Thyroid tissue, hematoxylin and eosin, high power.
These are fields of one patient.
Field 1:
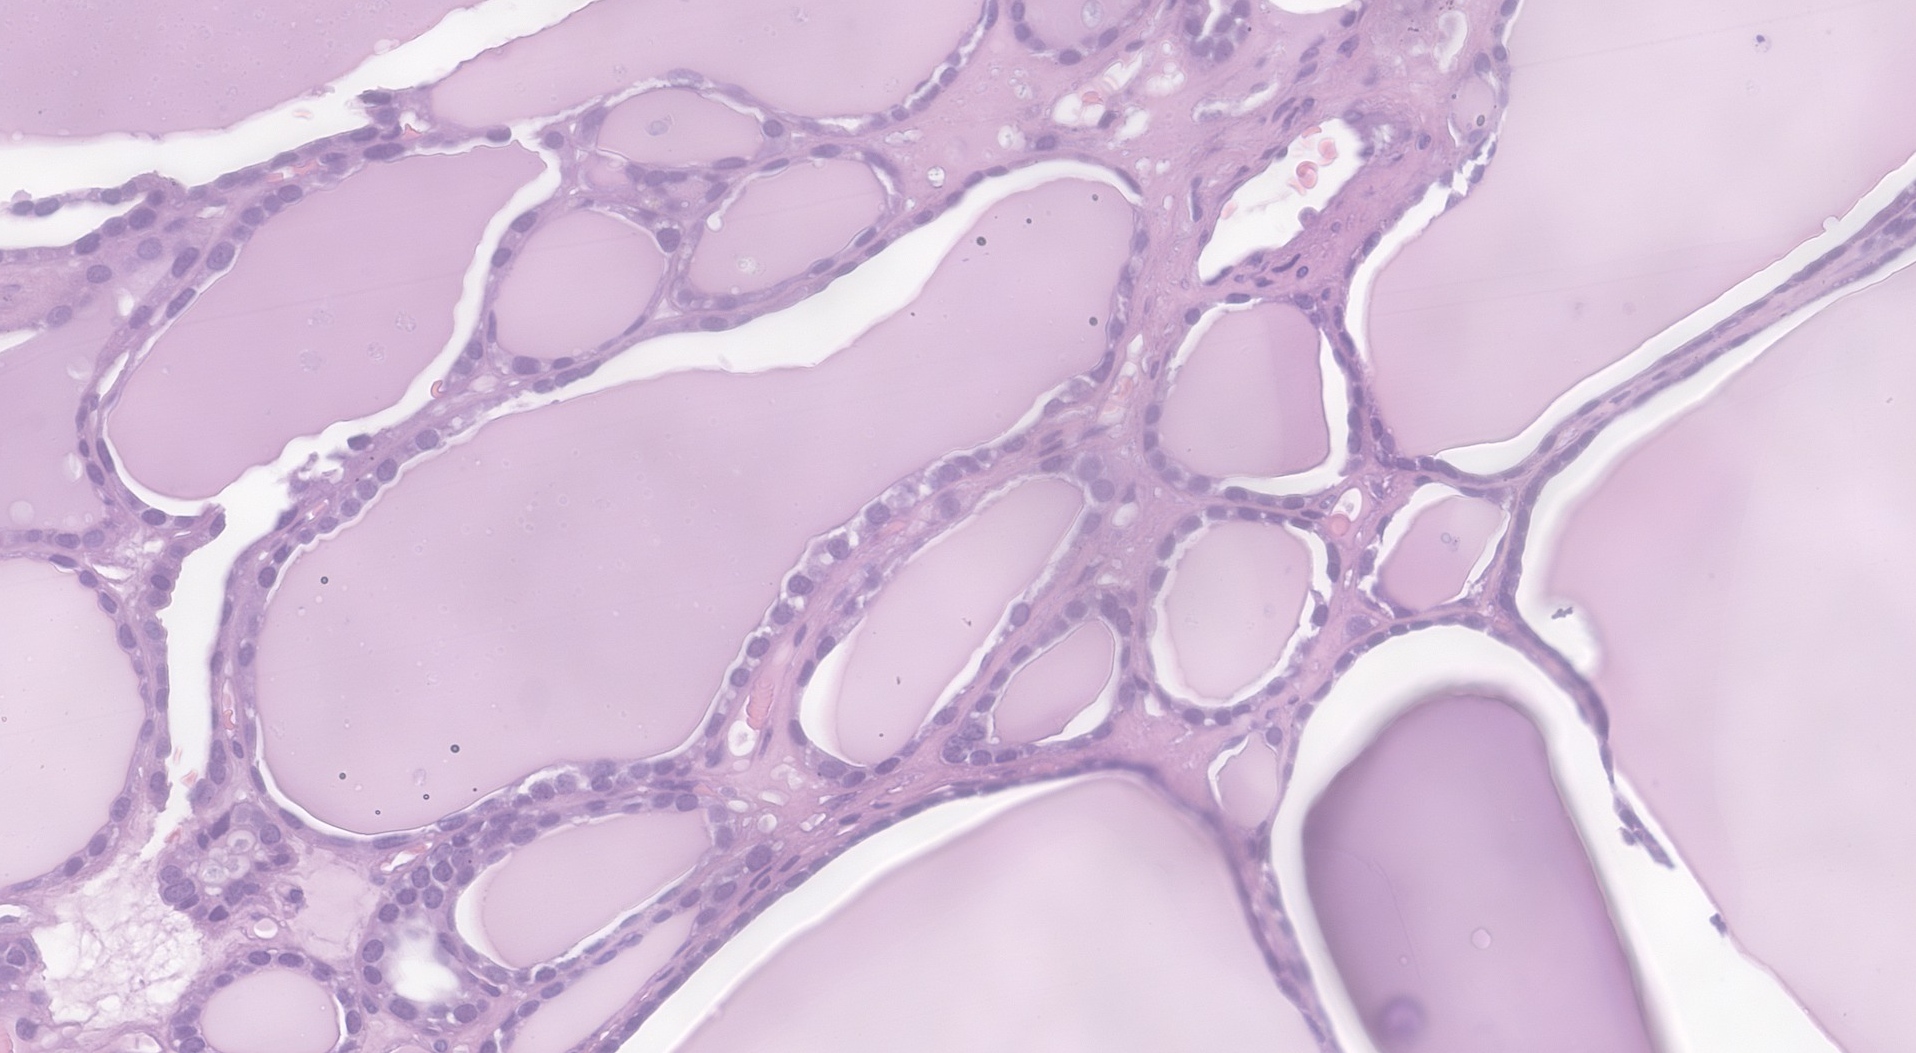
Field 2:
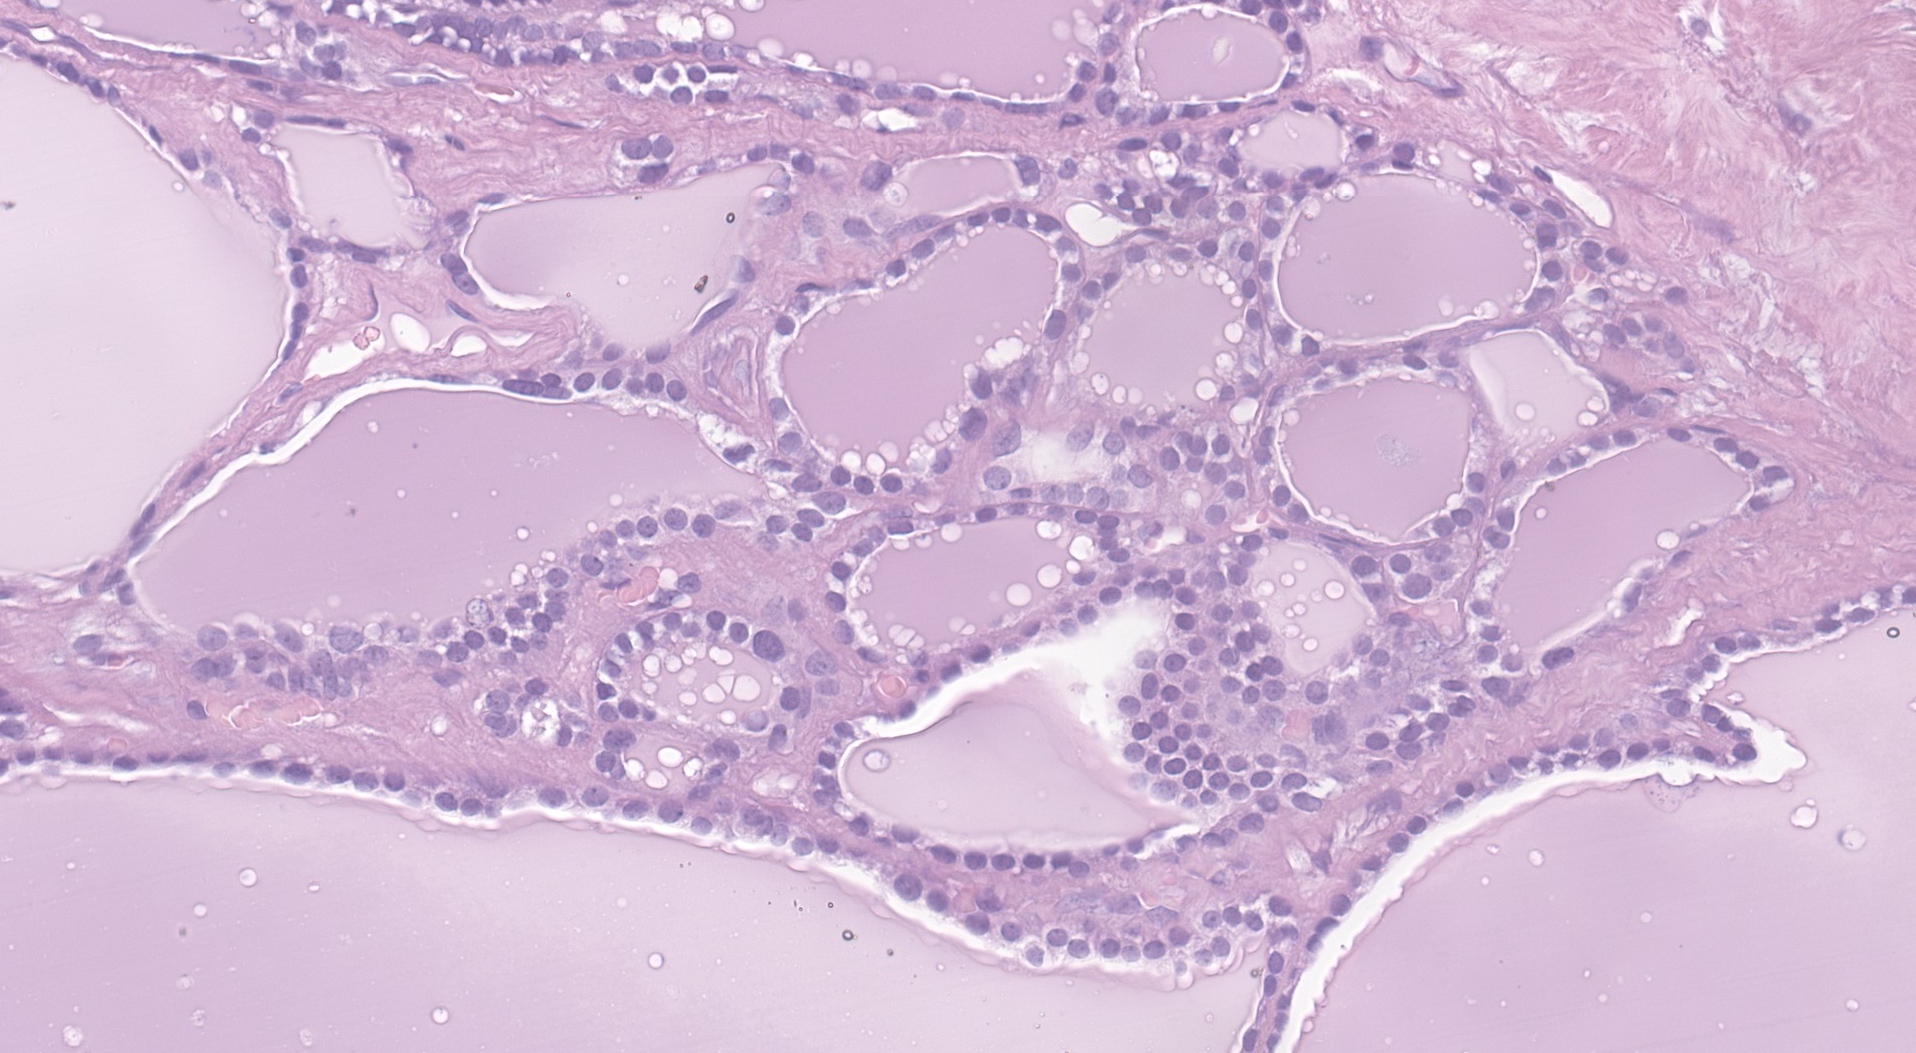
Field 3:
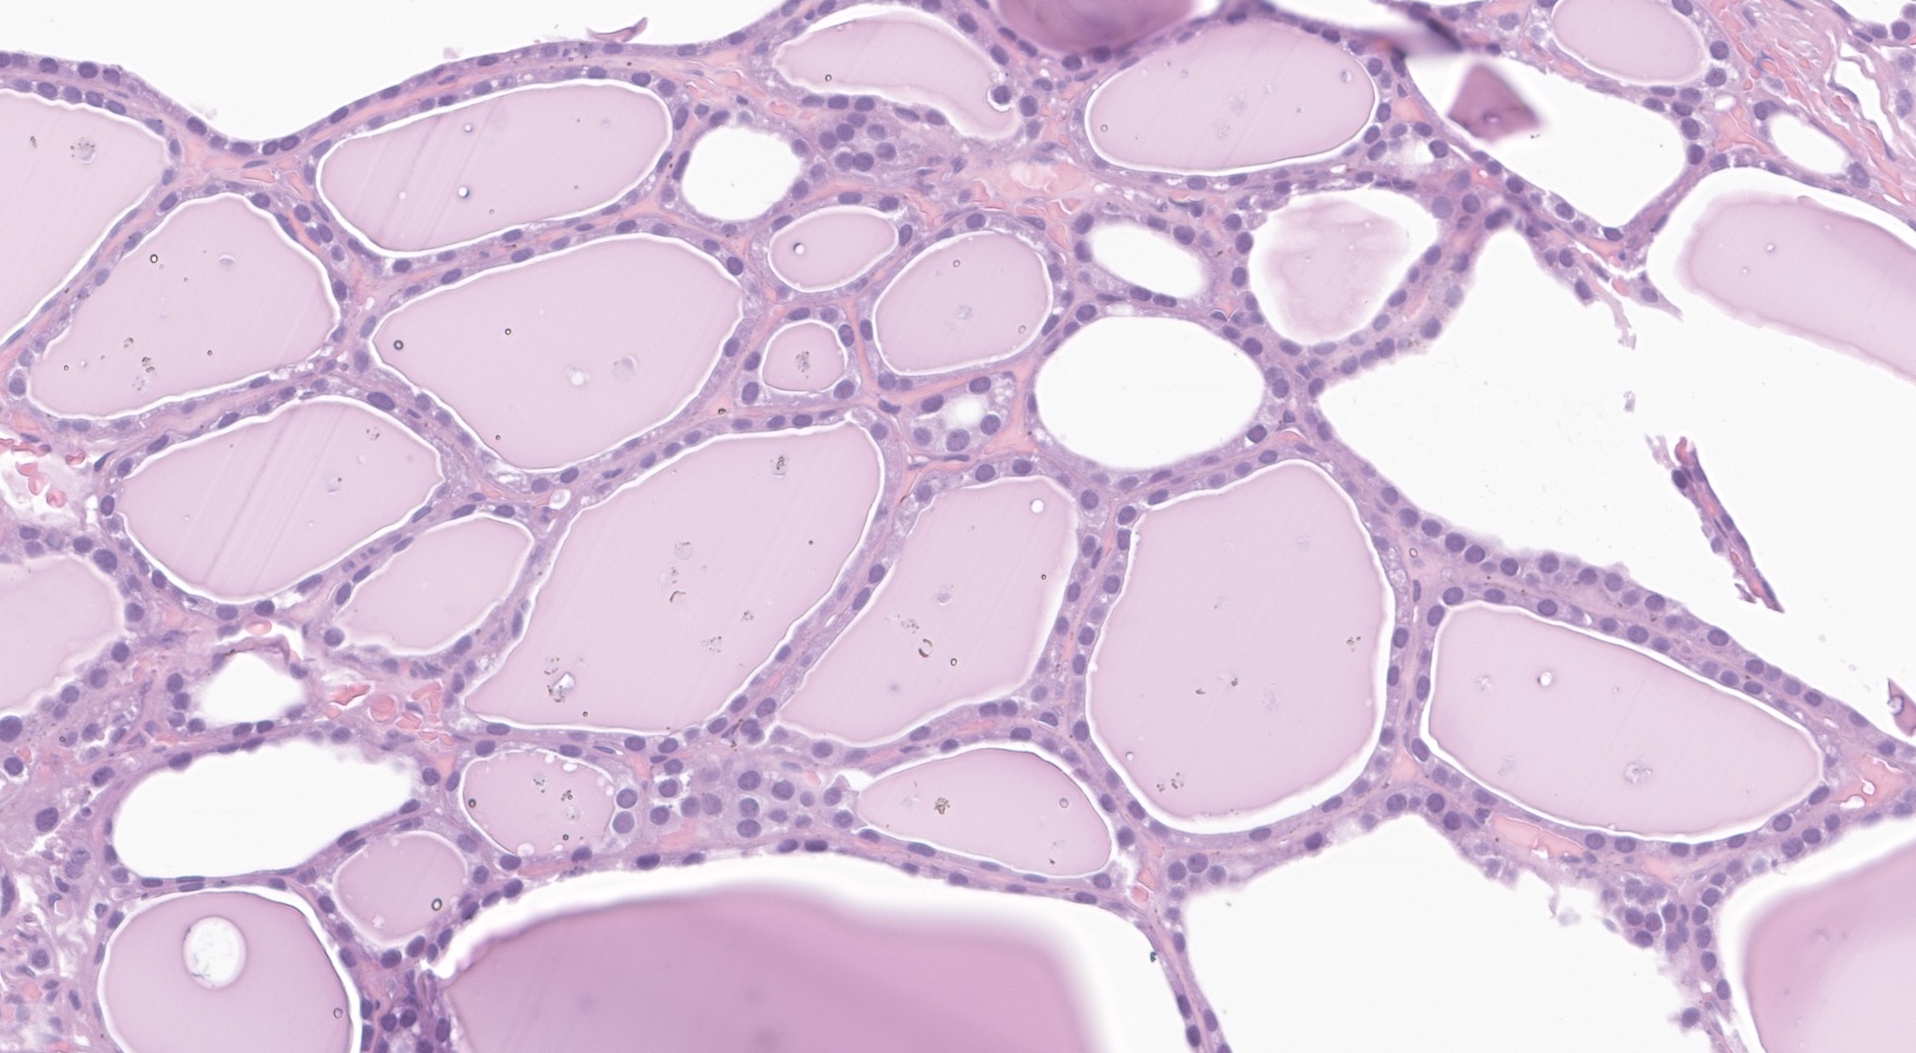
Findings: no features of papillary thyroid carcinoma.